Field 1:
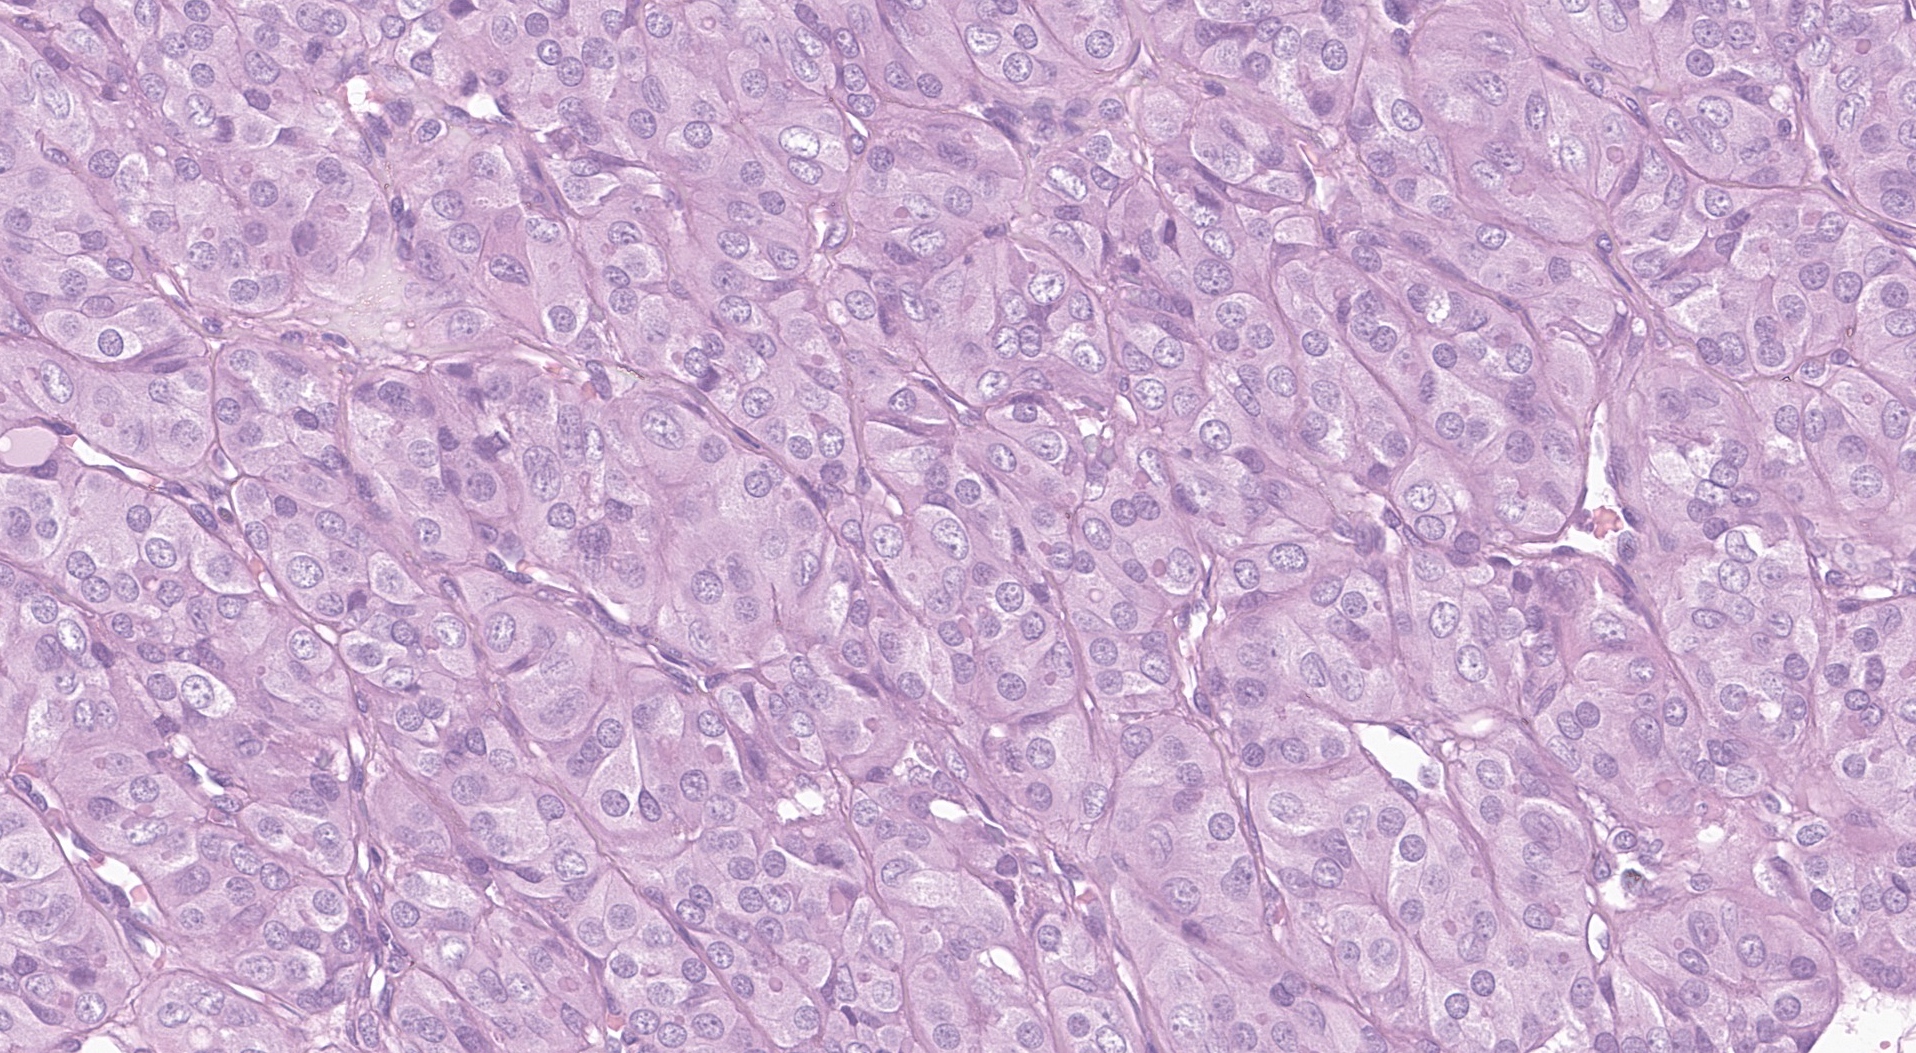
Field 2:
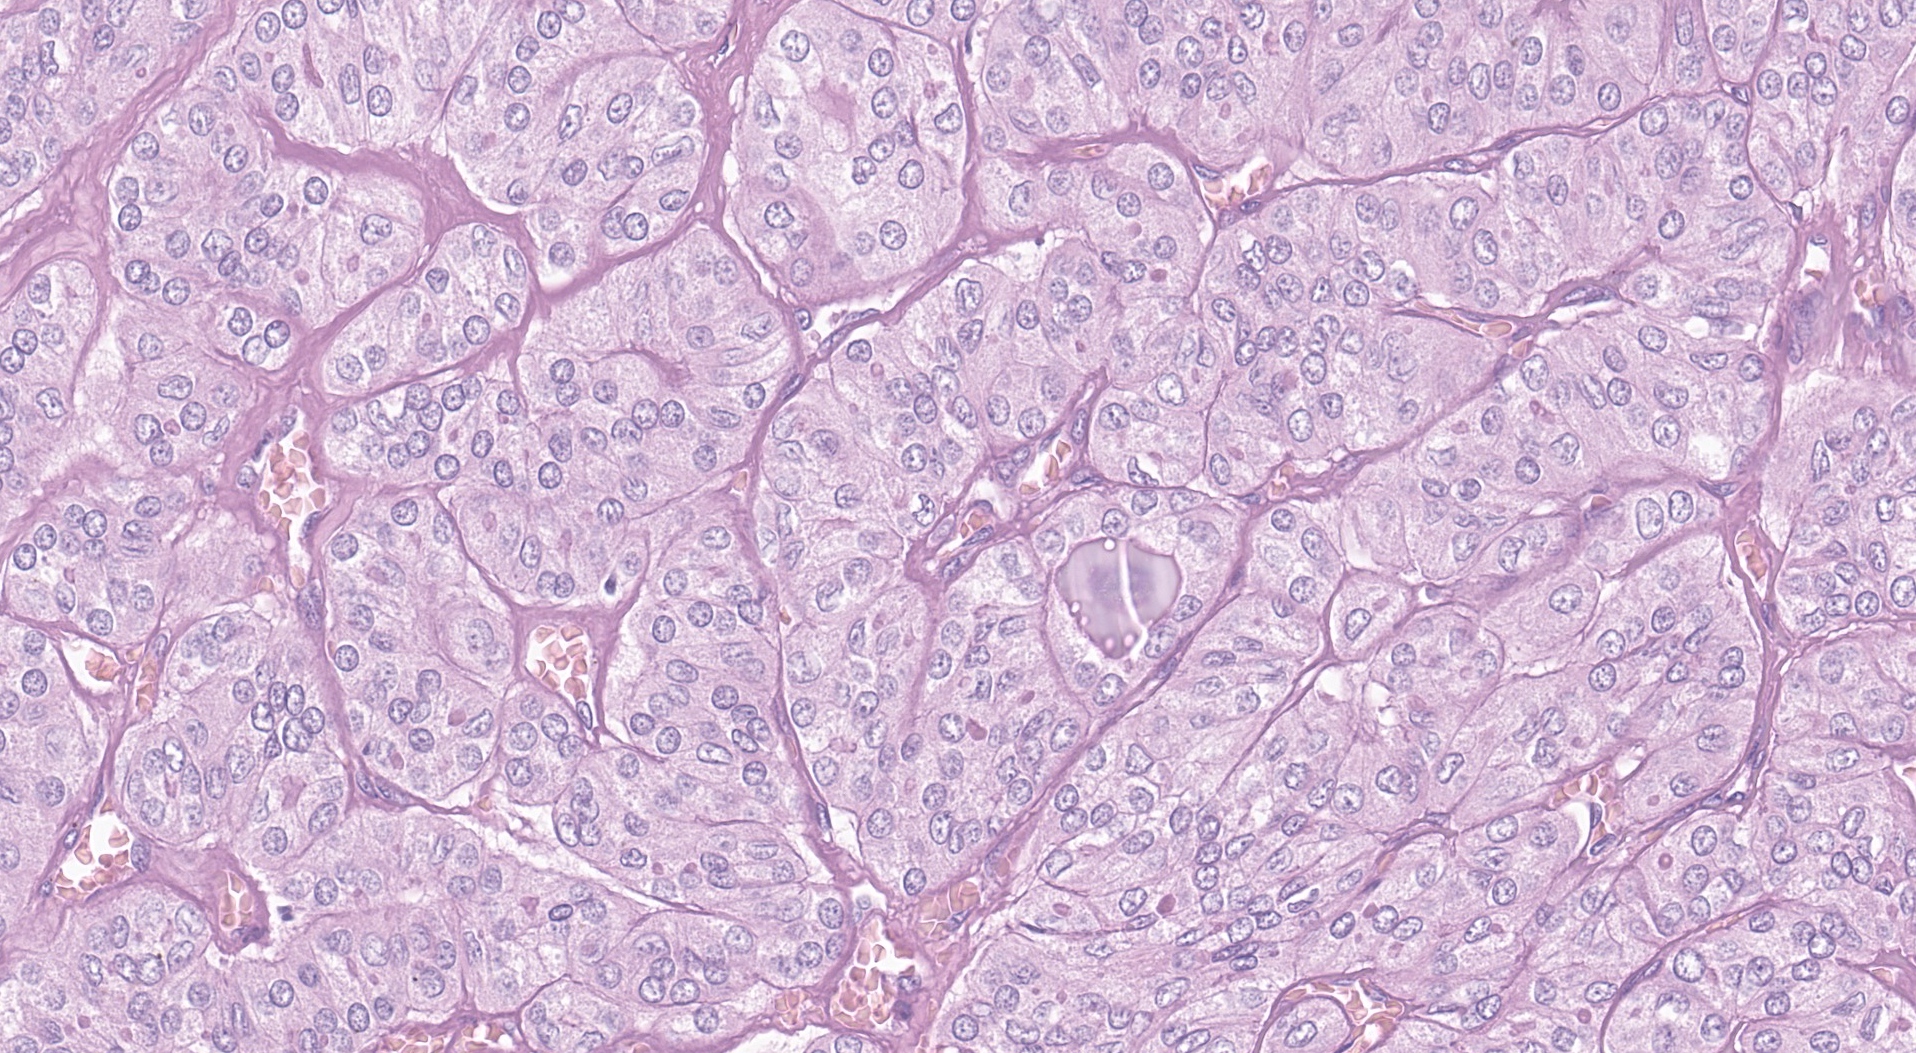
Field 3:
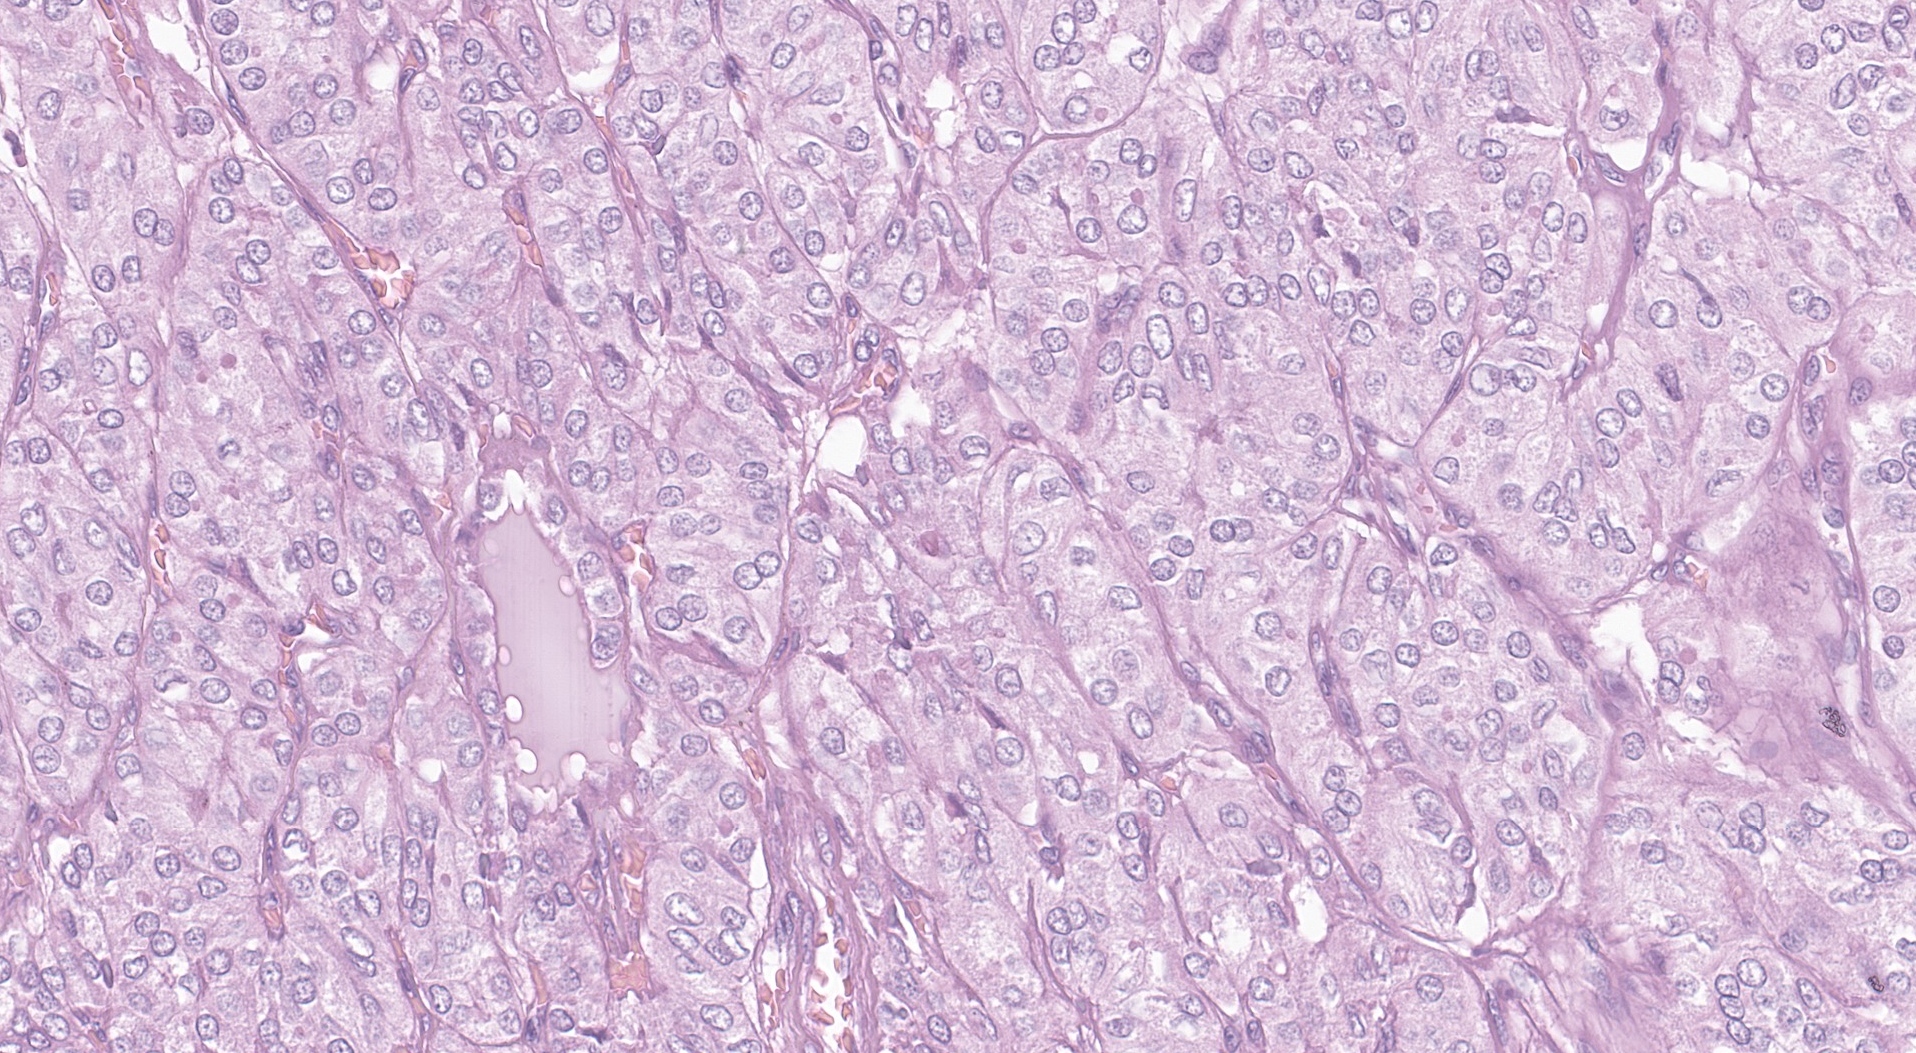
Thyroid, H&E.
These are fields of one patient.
Field 1: features of papillary thyroid carcinoma (PTC).
Field 2: features of papillary thyroid carcinoma (PTC).
Field 3: features of papillary thyroid carcinoma (PTC).